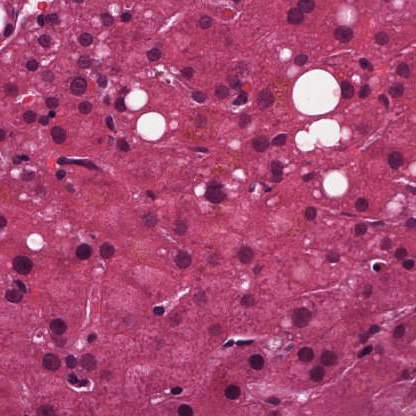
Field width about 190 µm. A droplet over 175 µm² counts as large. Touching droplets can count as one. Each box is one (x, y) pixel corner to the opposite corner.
H&E section of a liver graft biopsy.
Fat droplets take up about 4% of the tissue in this field, a mix of large and small droplets: 2 large droplets (about 1.7% of the tissue) and about 25 small droplets.
The large droplets:
(292, 70) to (339, 116)
(295, 120) to (340, 153)